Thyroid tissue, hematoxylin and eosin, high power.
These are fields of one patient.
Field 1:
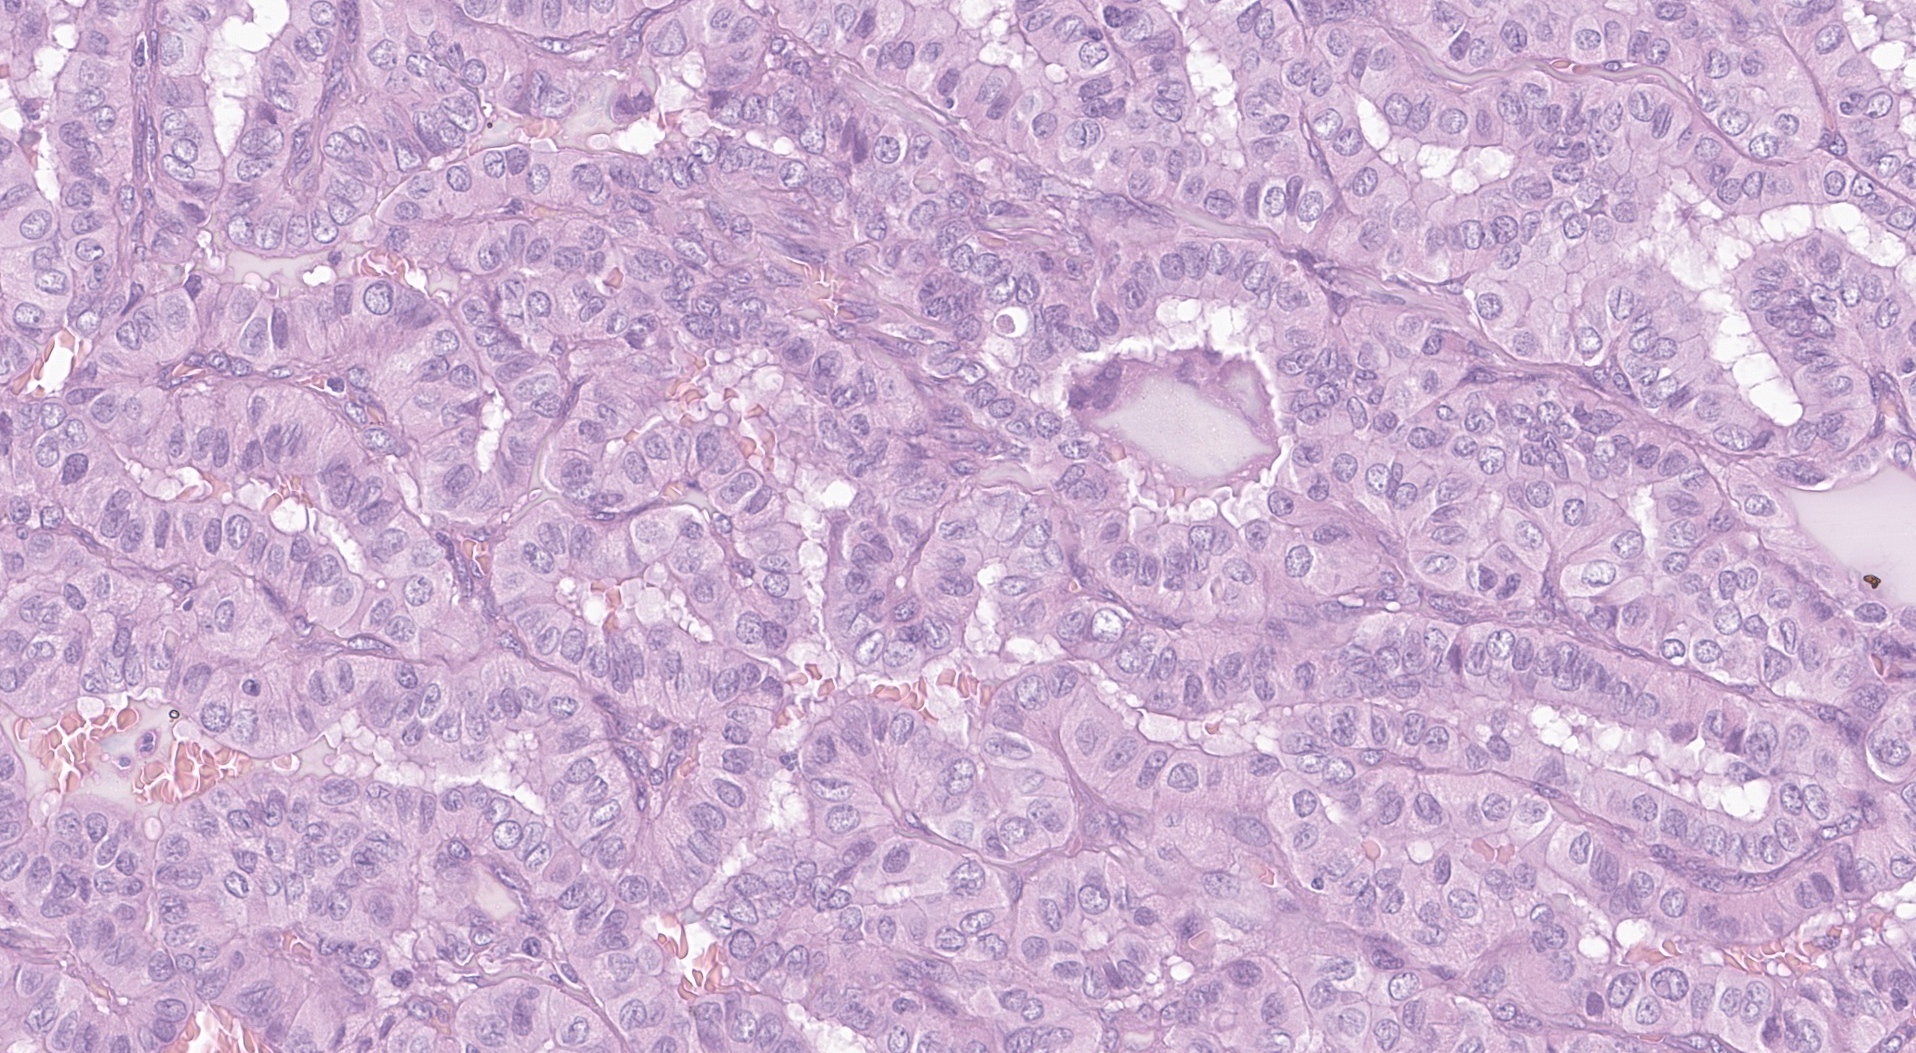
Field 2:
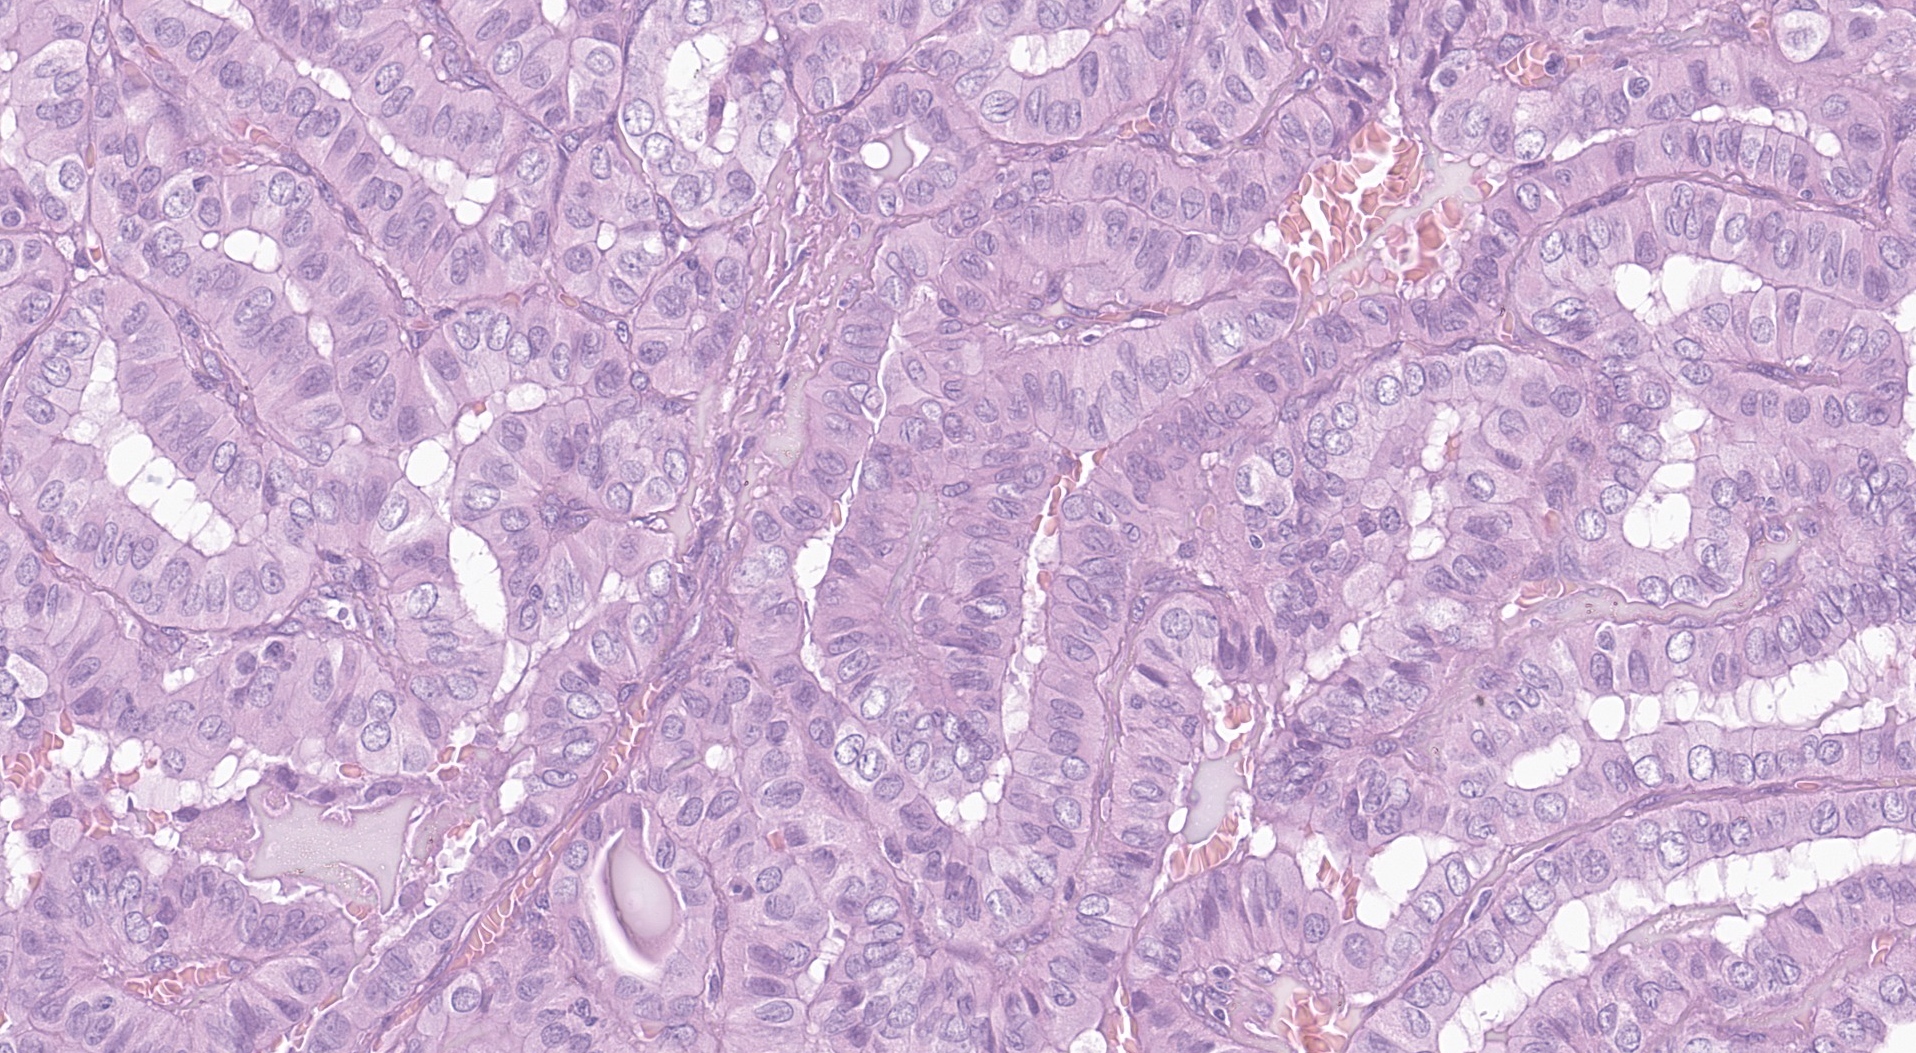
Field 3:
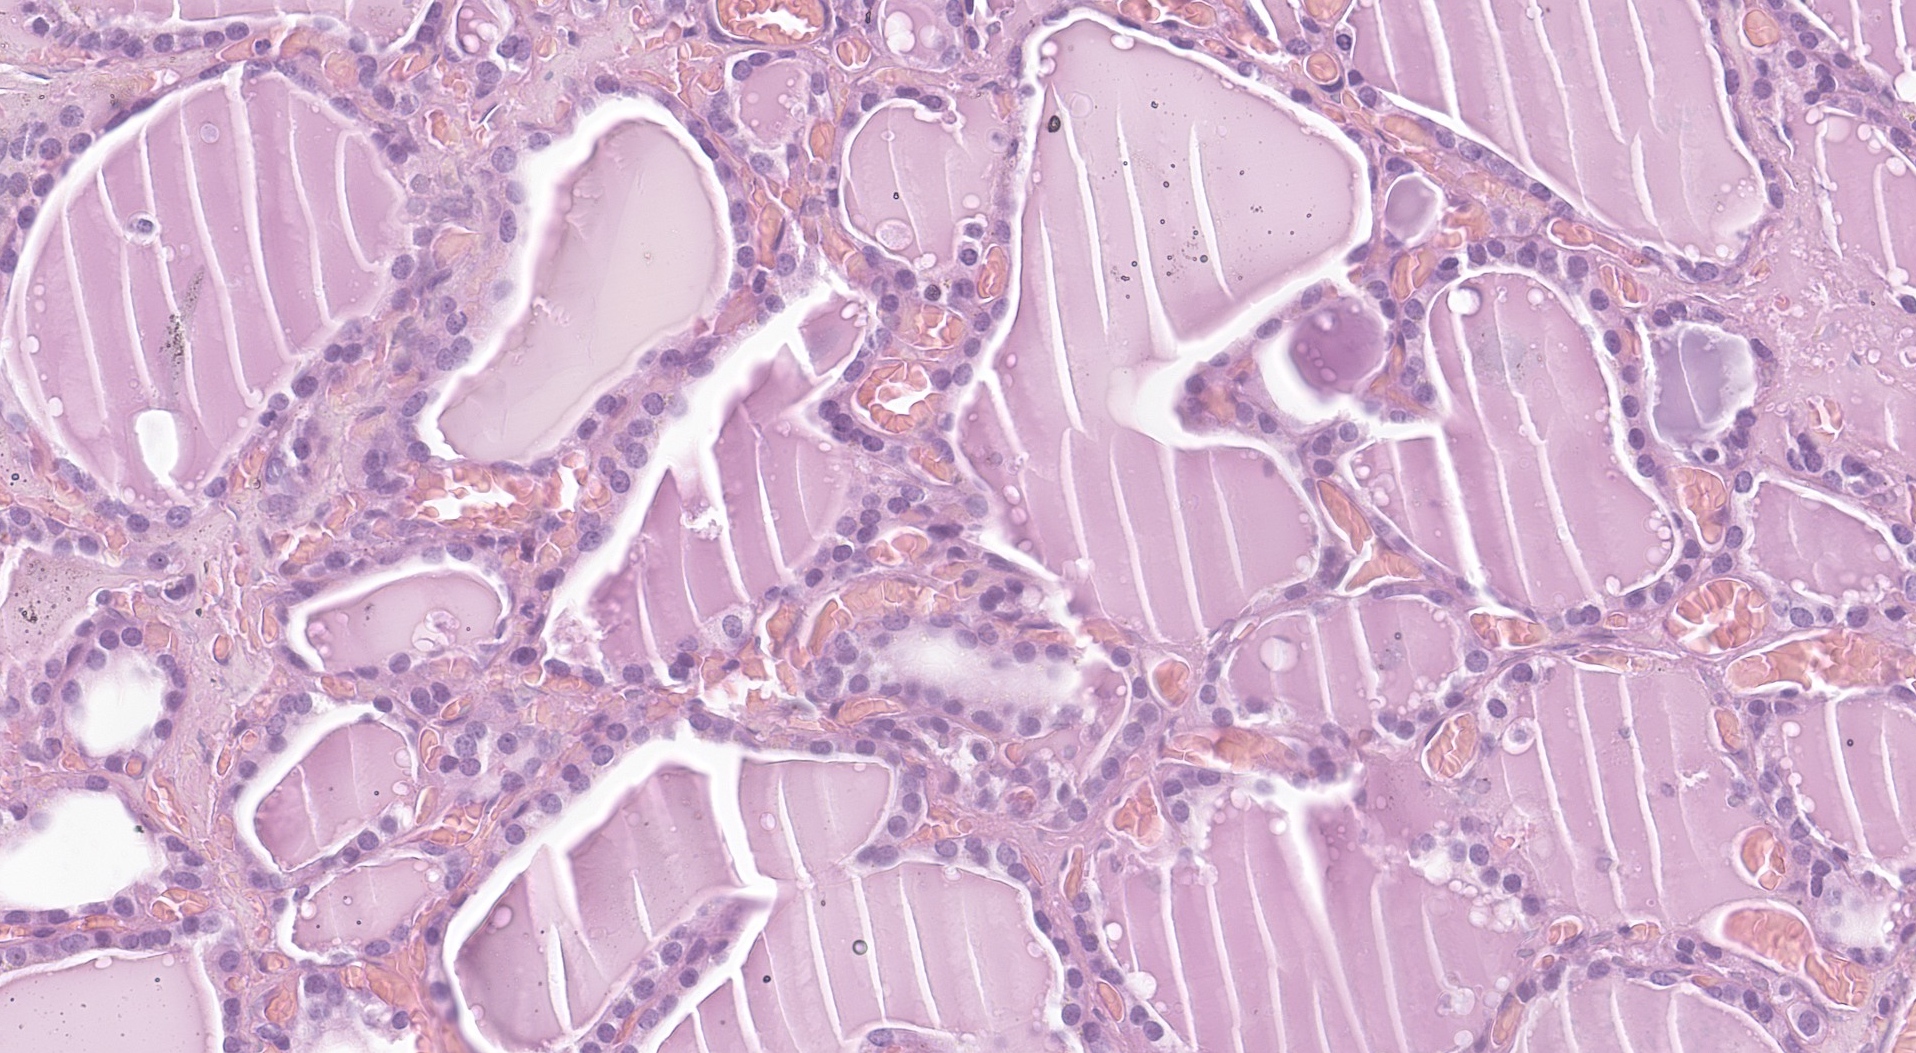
Field 1: consistent with papillary carcinoma.
Field 2: consistent with papillary carcinoma.
Field 3: no sign of papillary carcinoma.